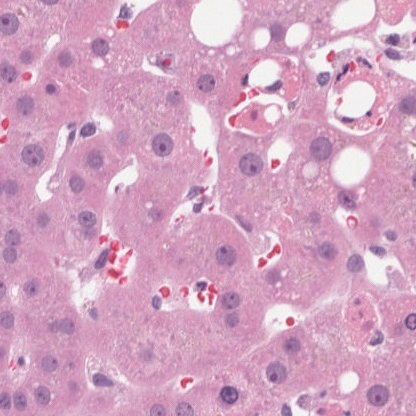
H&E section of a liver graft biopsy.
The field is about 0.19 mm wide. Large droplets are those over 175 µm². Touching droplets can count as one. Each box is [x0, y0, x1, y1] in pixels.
Fat droplets take up about 5% of the tissue in this field, mostly large droplets by area: 4 large droplets (about 3% of the tissue) and about 15 small droplets.